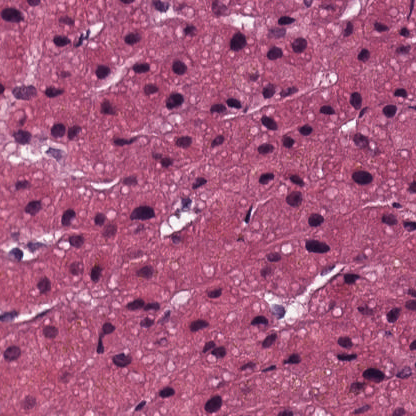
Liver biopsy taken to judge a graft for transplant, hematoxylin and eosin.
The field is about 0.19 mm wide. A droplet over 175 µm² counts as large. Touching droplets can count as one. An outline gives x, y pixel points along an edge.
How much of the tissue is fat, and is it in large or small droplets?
About 1.1%.
Only small droplets, about 40 in all.